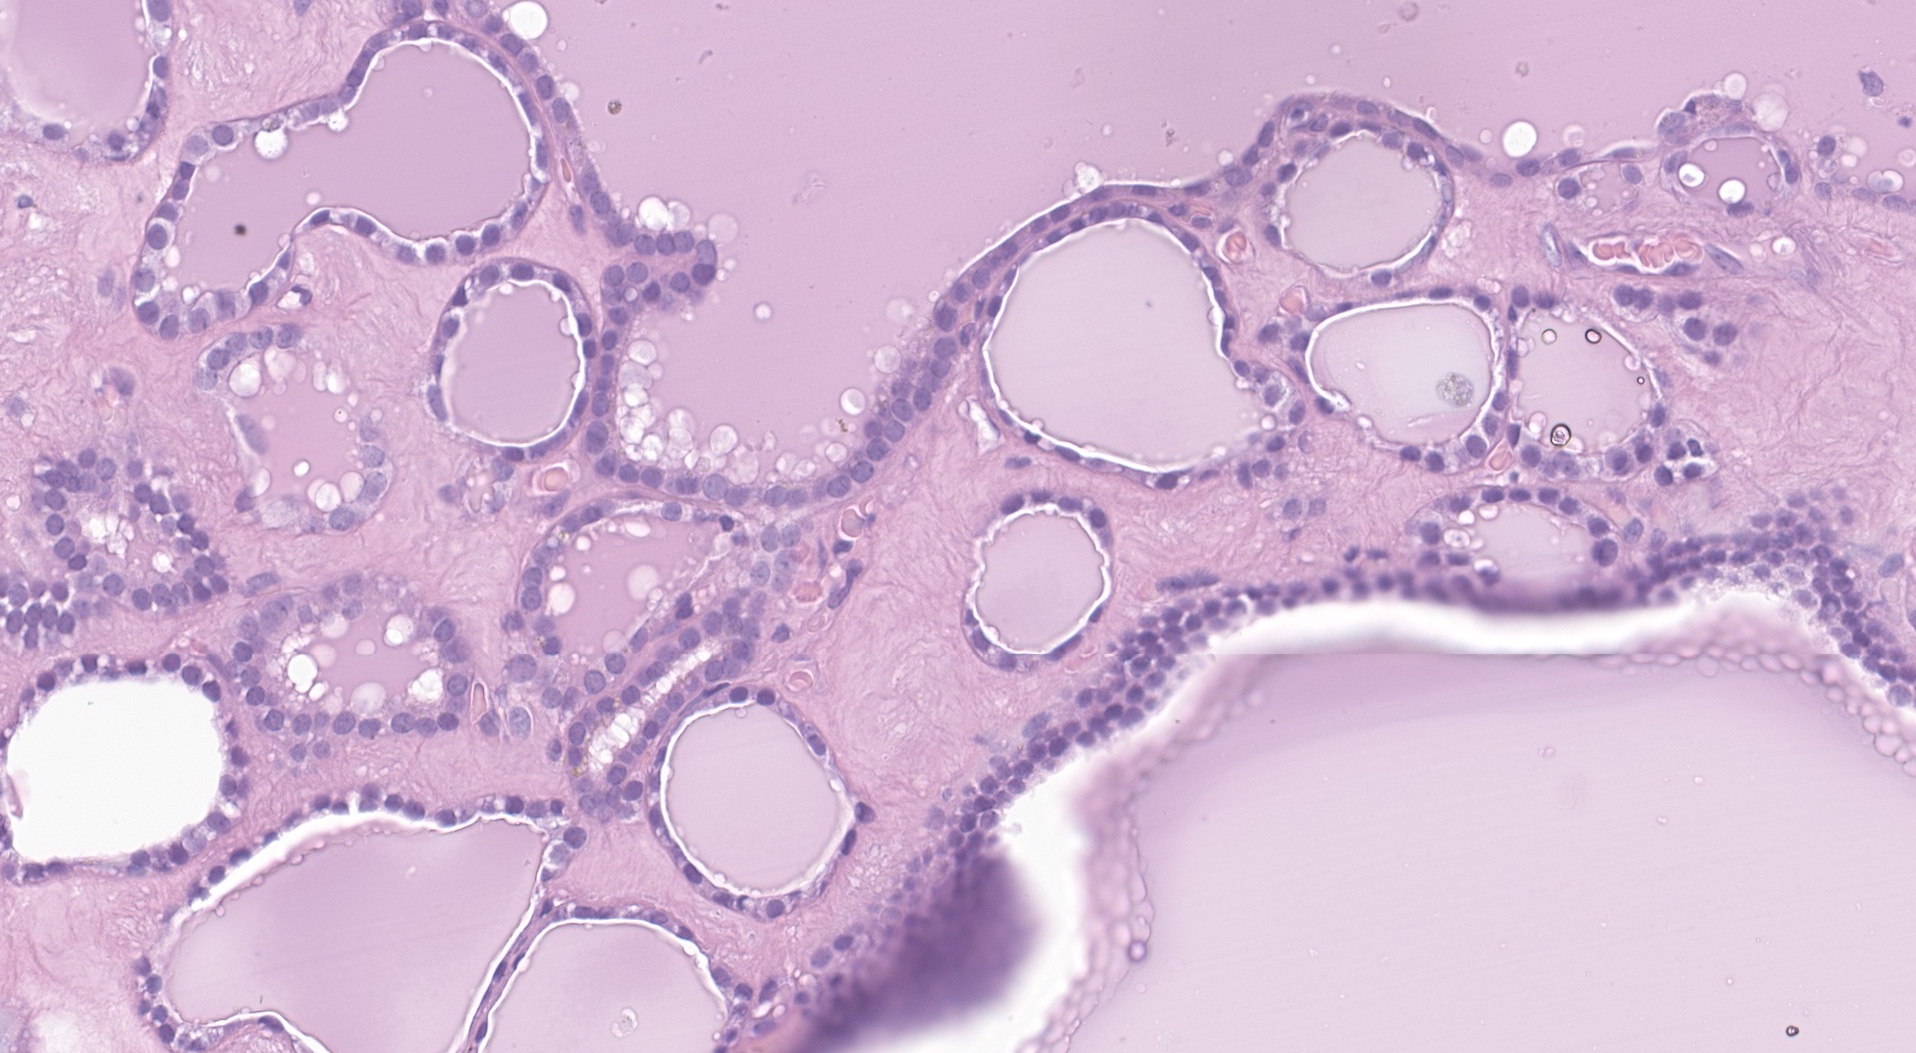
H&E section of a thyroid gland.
Impression: thyroid tissue without features of papillary carcinoma.